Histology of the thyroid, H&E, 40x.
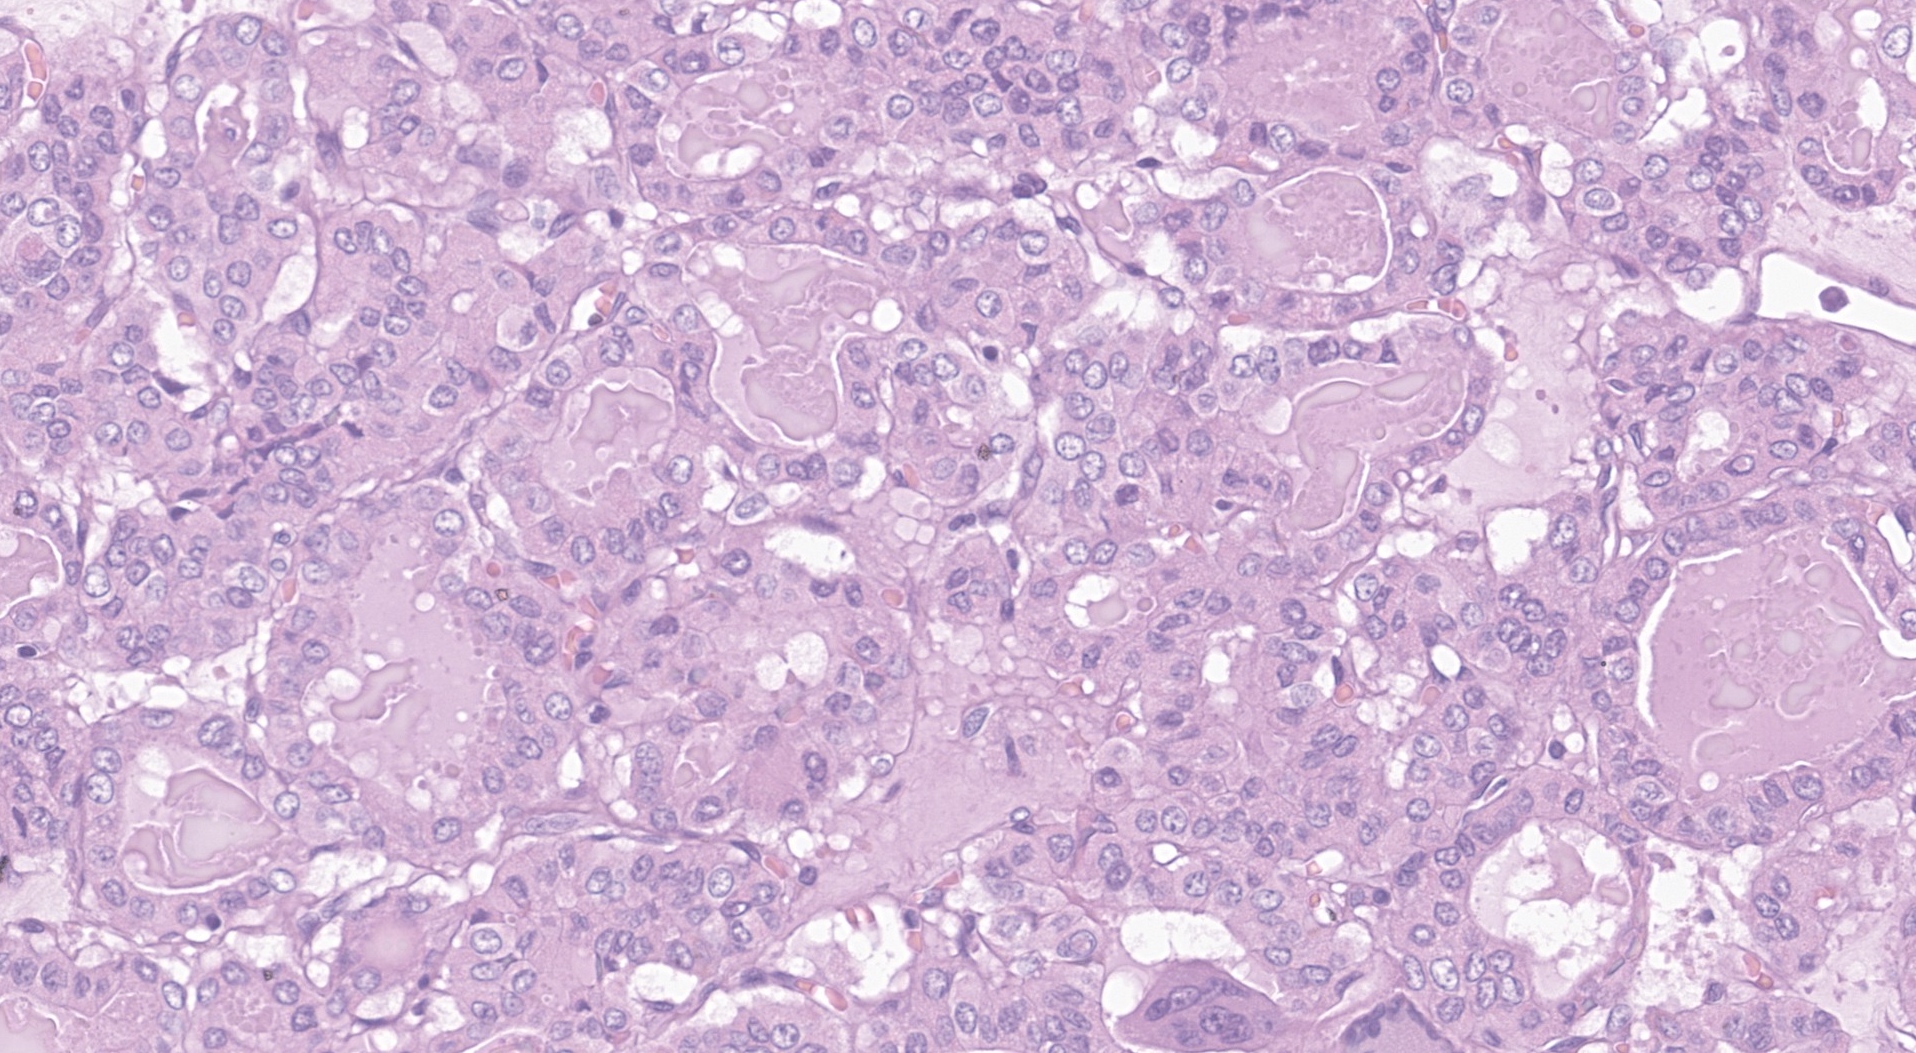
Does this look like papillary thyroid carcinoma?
Yes. The appearance is that of papillary thyroid carcinoma.